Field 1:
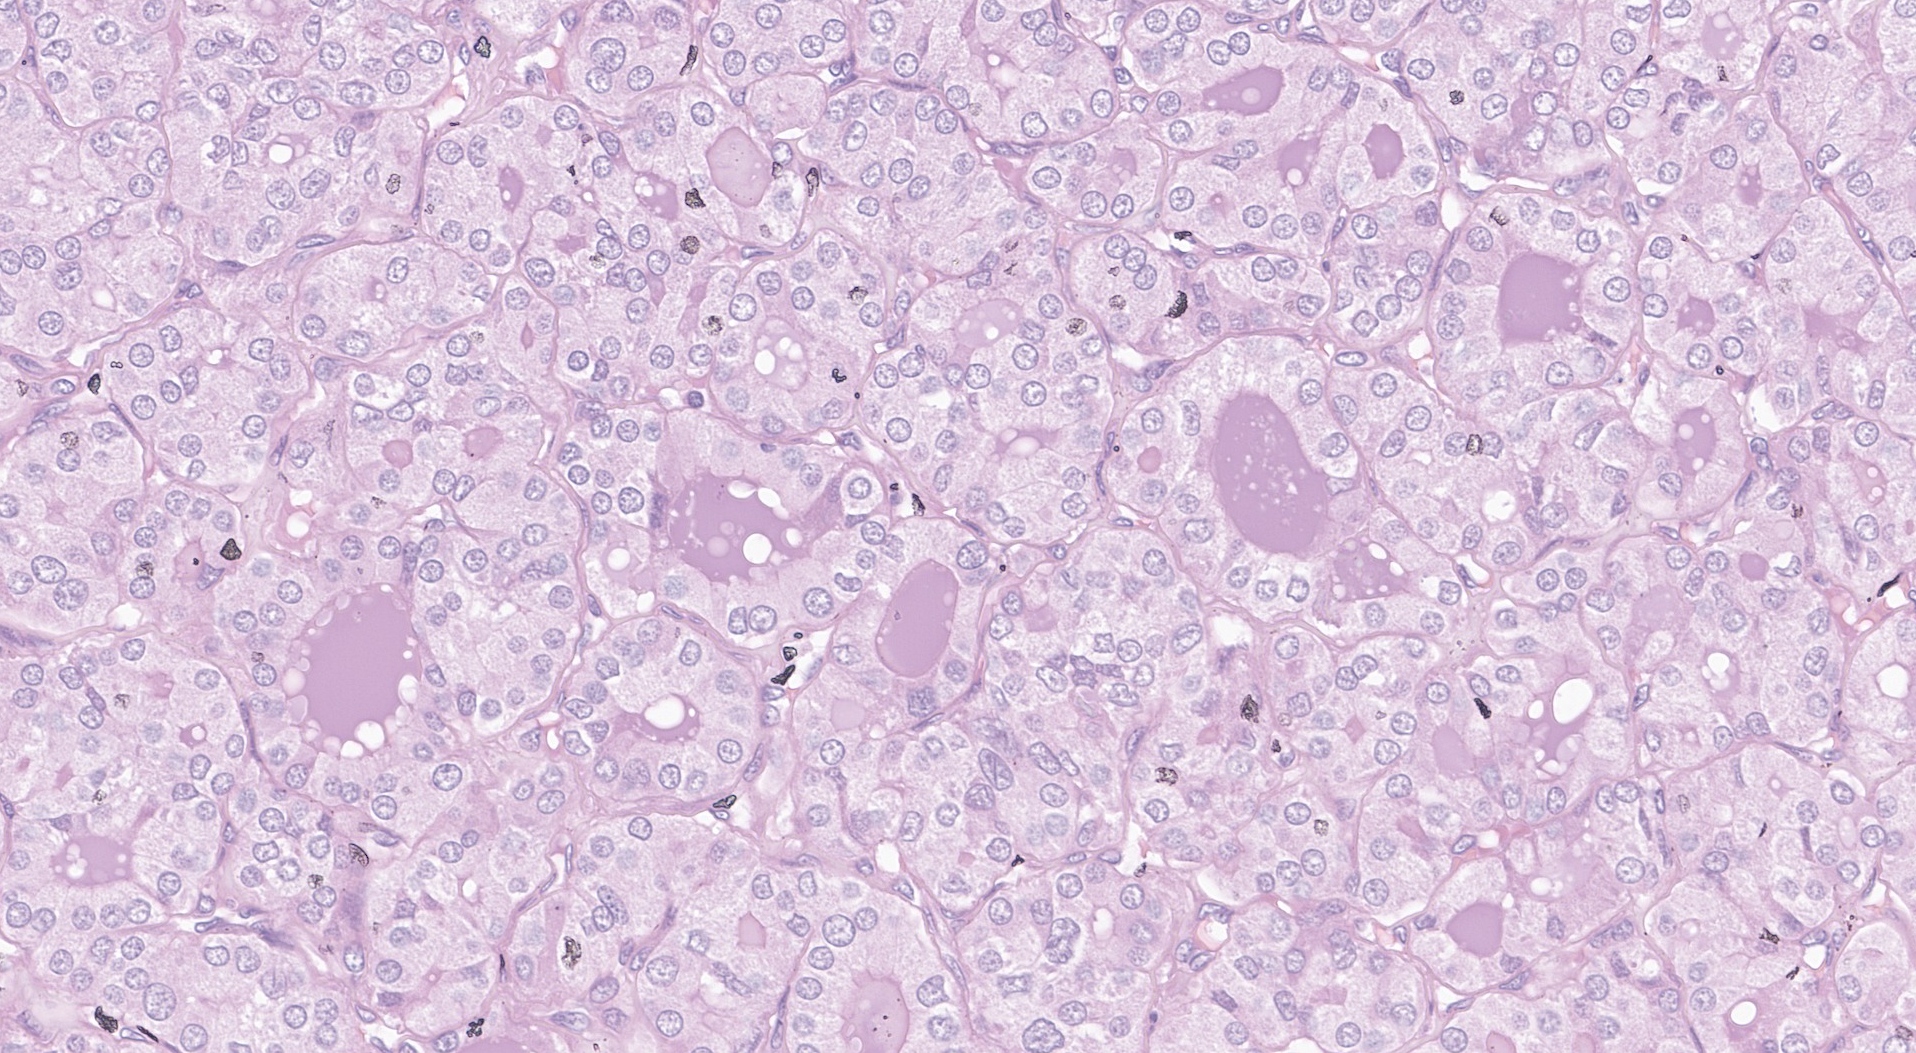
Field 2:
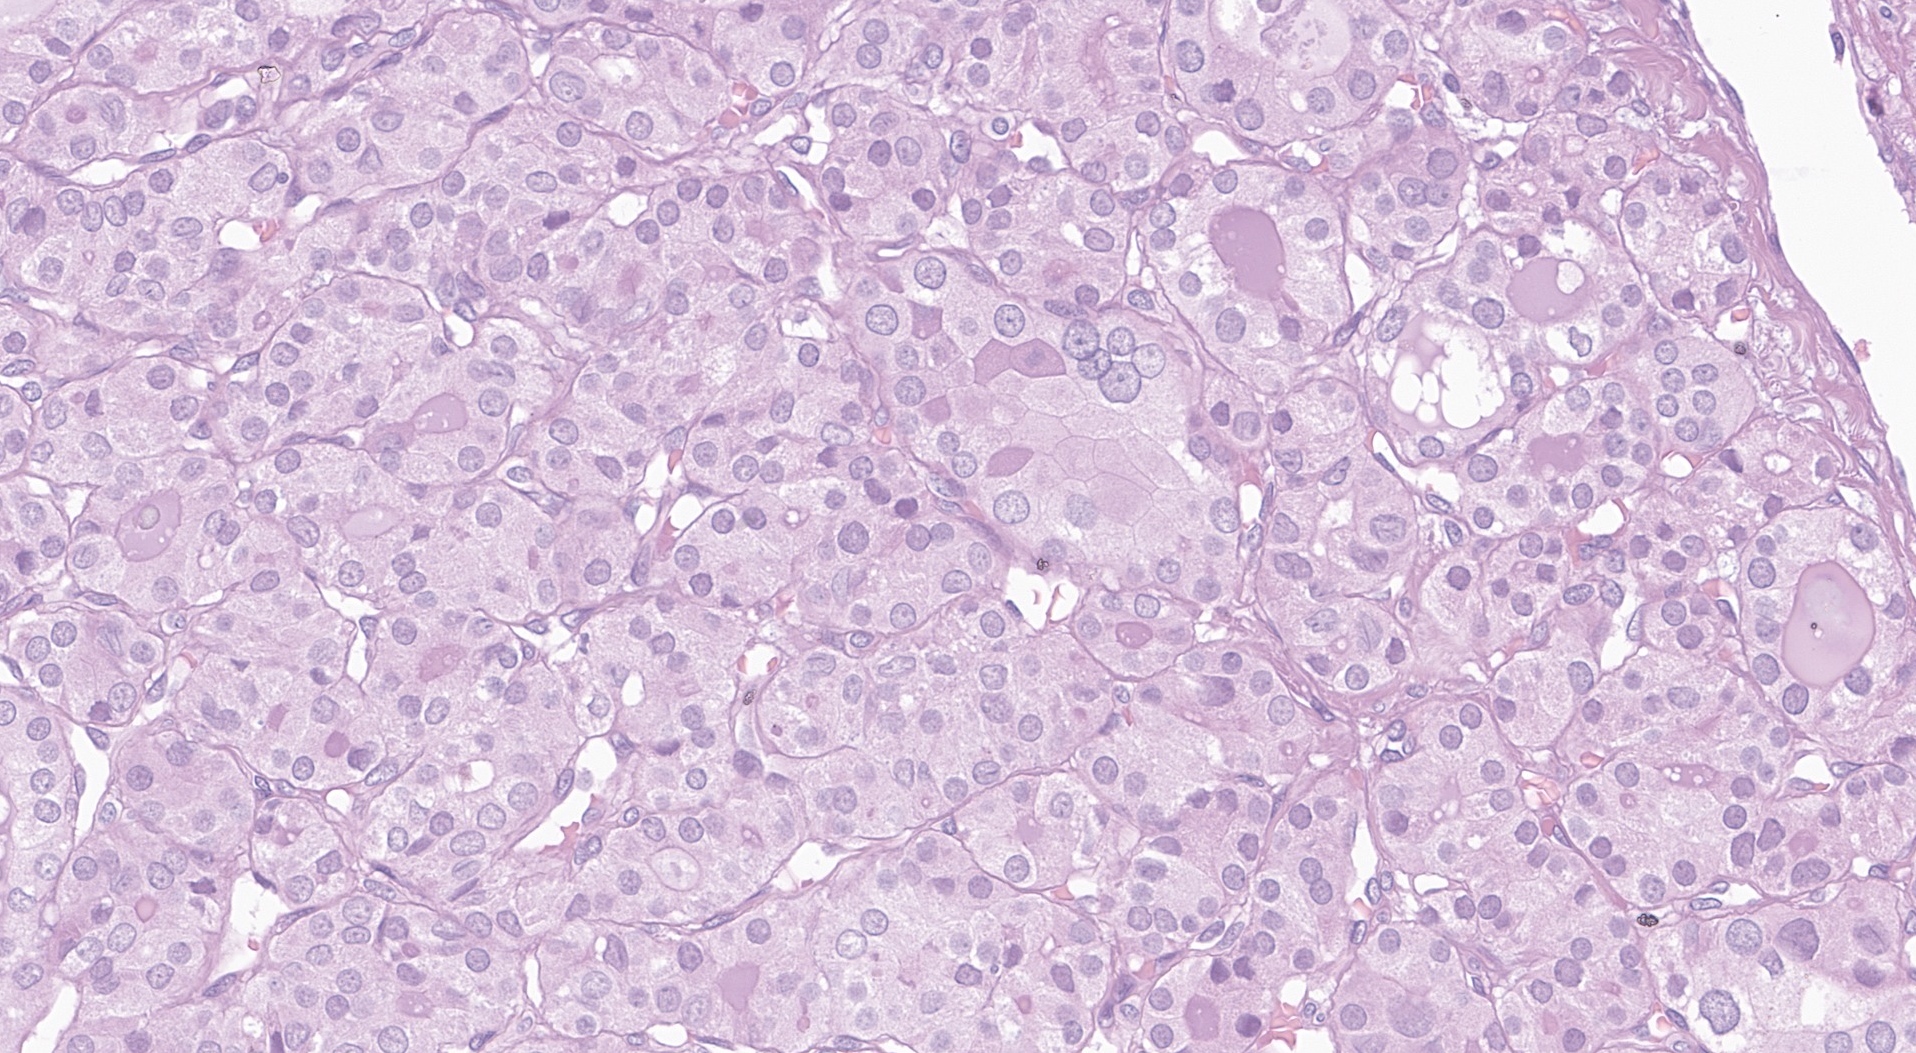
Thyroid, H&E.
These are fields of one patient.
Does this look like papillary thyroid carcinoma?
Yes. The tissue shows features of papillary thyroid carcinoma.